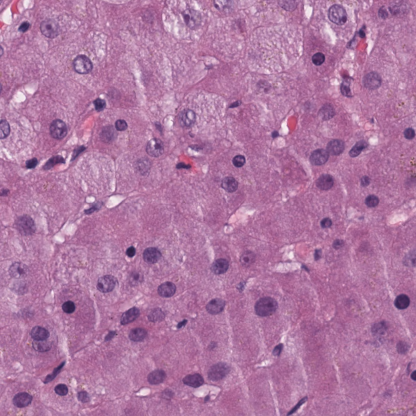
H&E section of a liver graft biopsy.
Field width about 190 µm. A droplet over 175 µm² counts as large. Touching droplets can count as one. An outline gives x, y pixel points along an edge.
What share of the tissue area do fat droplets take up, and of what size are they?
Under 0.5%.
Only small droplets, 2 in all.